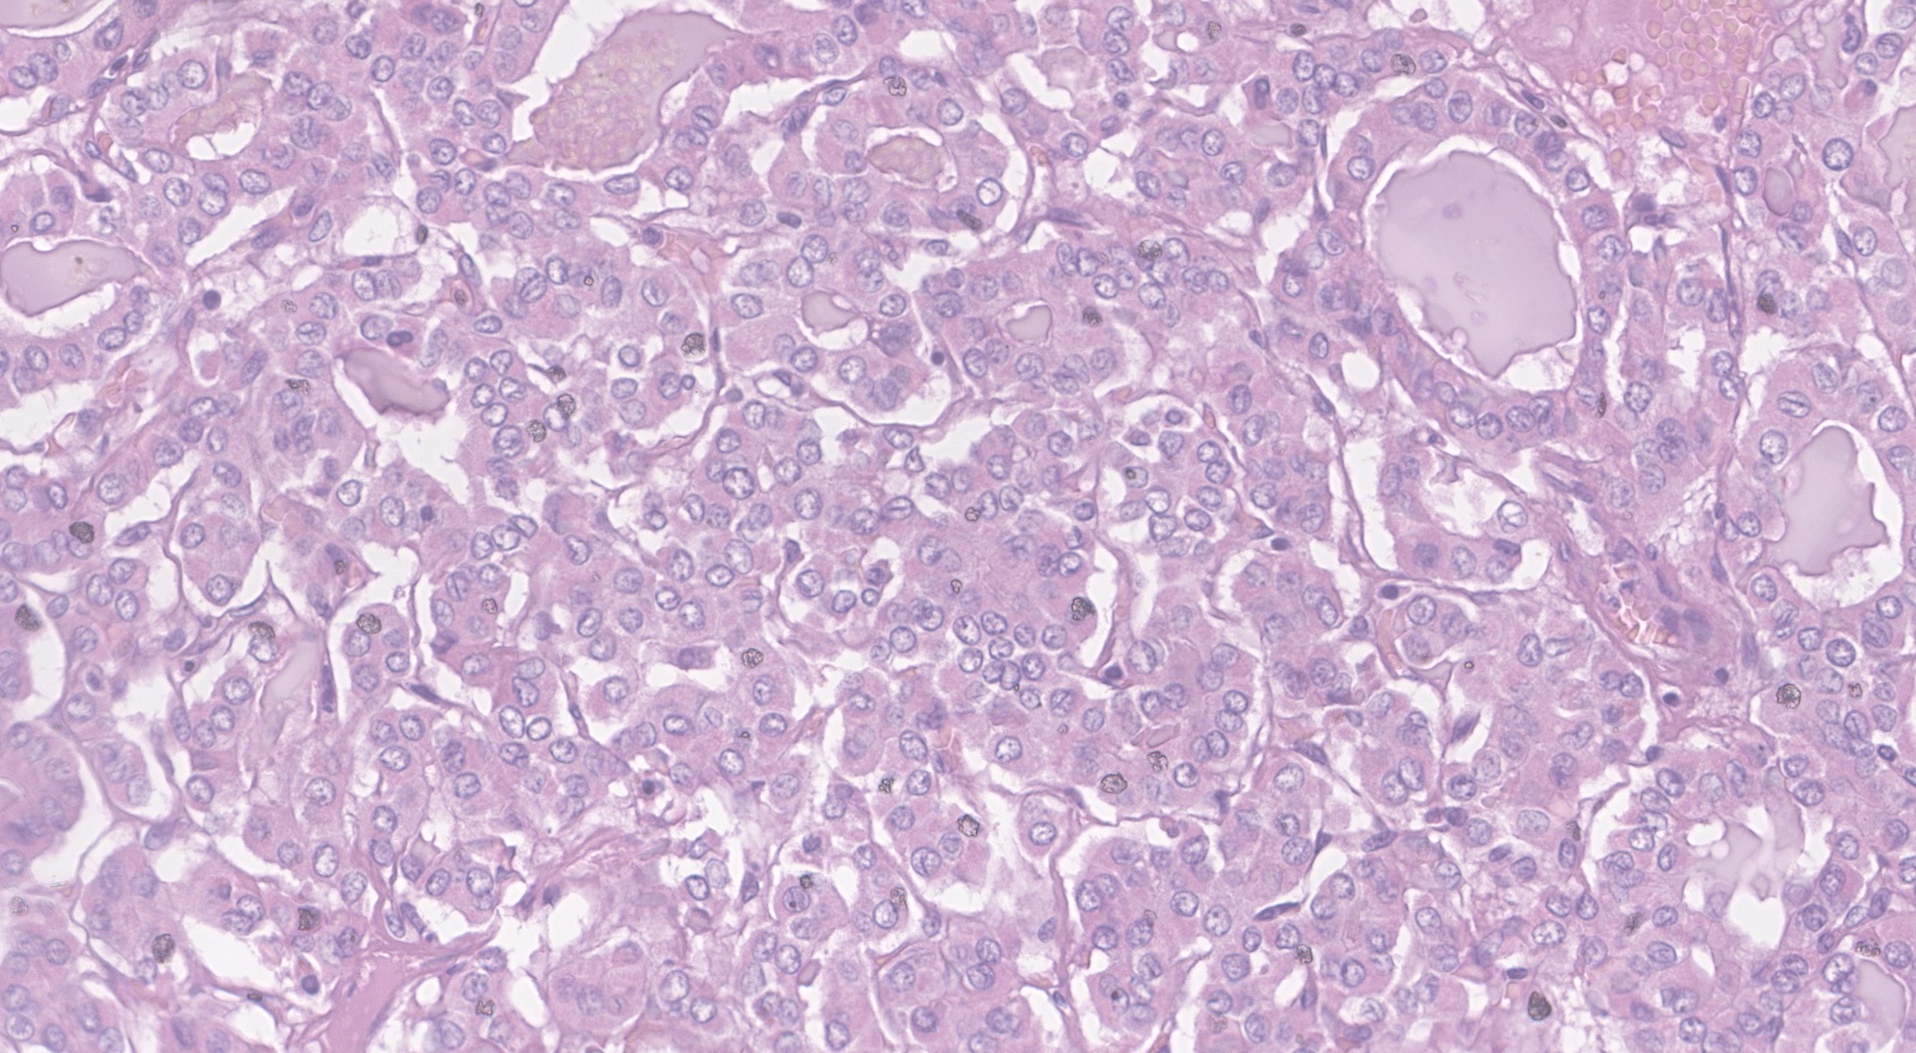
Thyroid tissue, hematoxylin and eosin, high power.
Microscopy: features of papillary thyroid carcinoma (PTC).